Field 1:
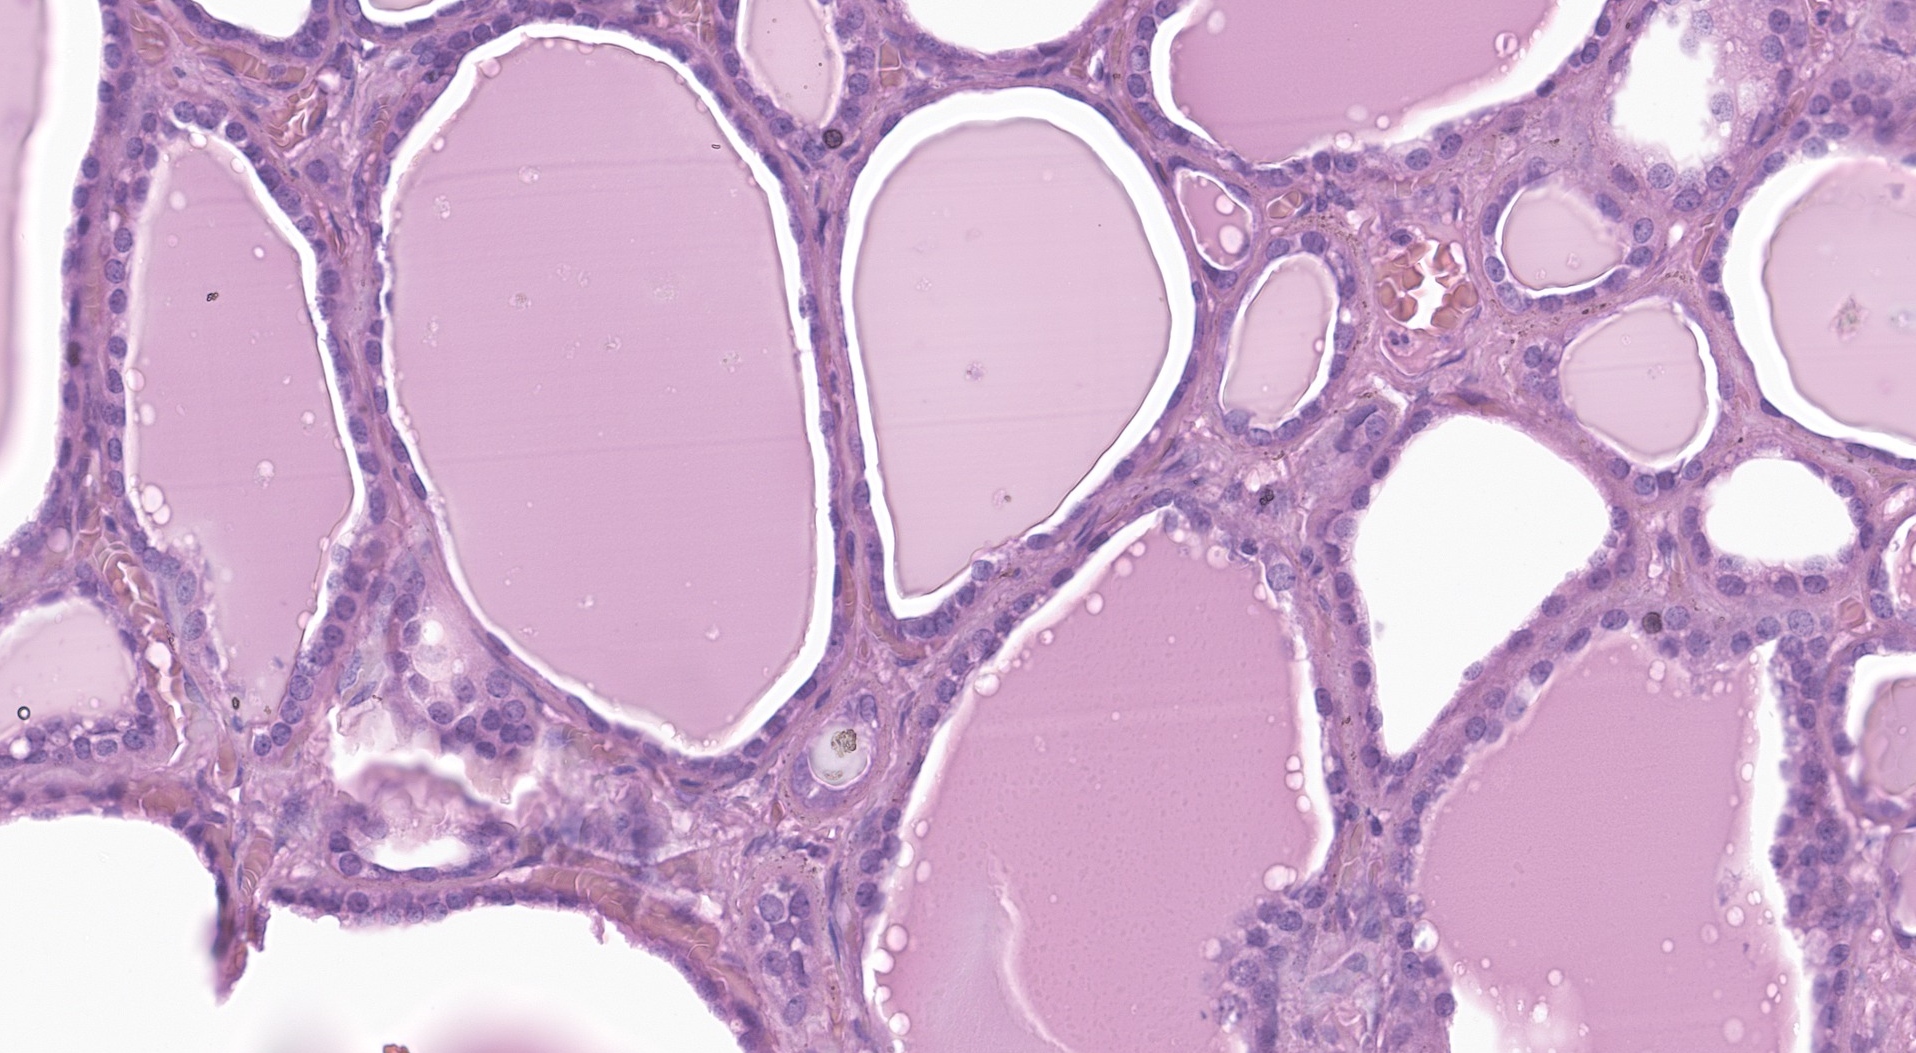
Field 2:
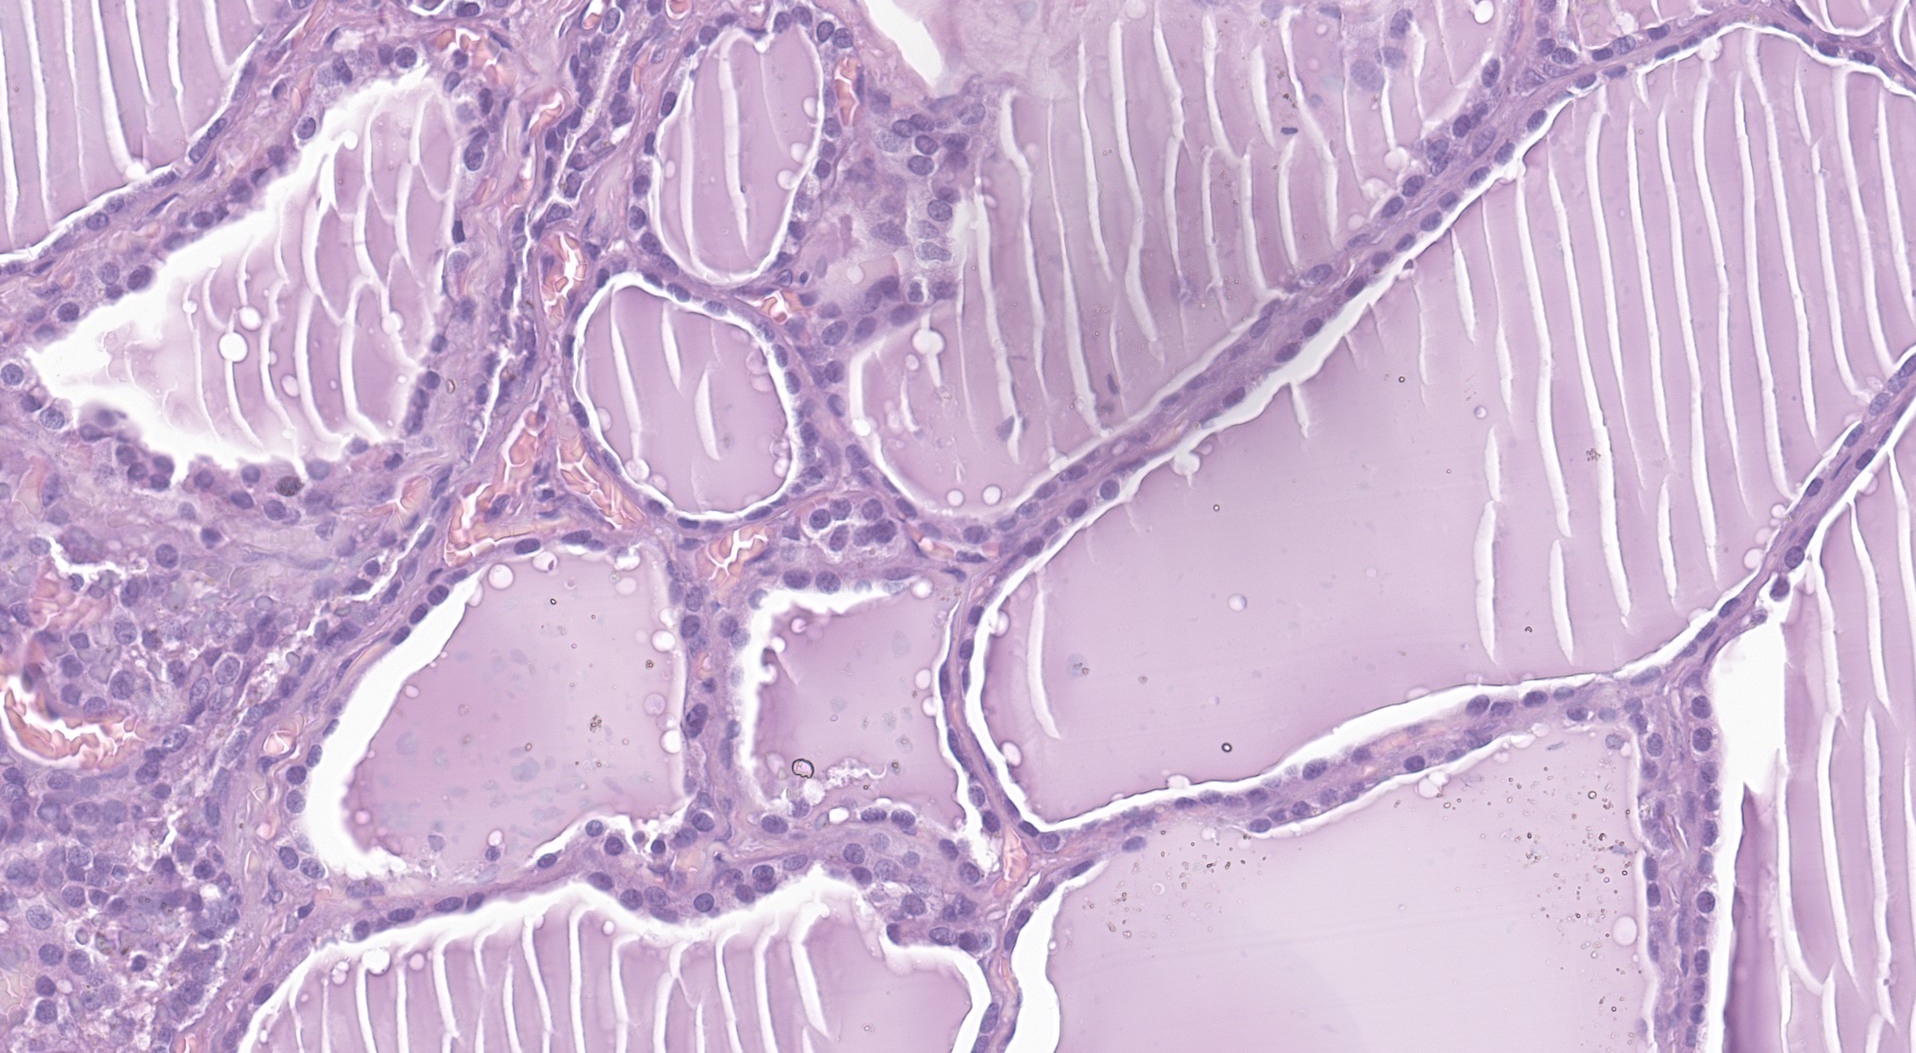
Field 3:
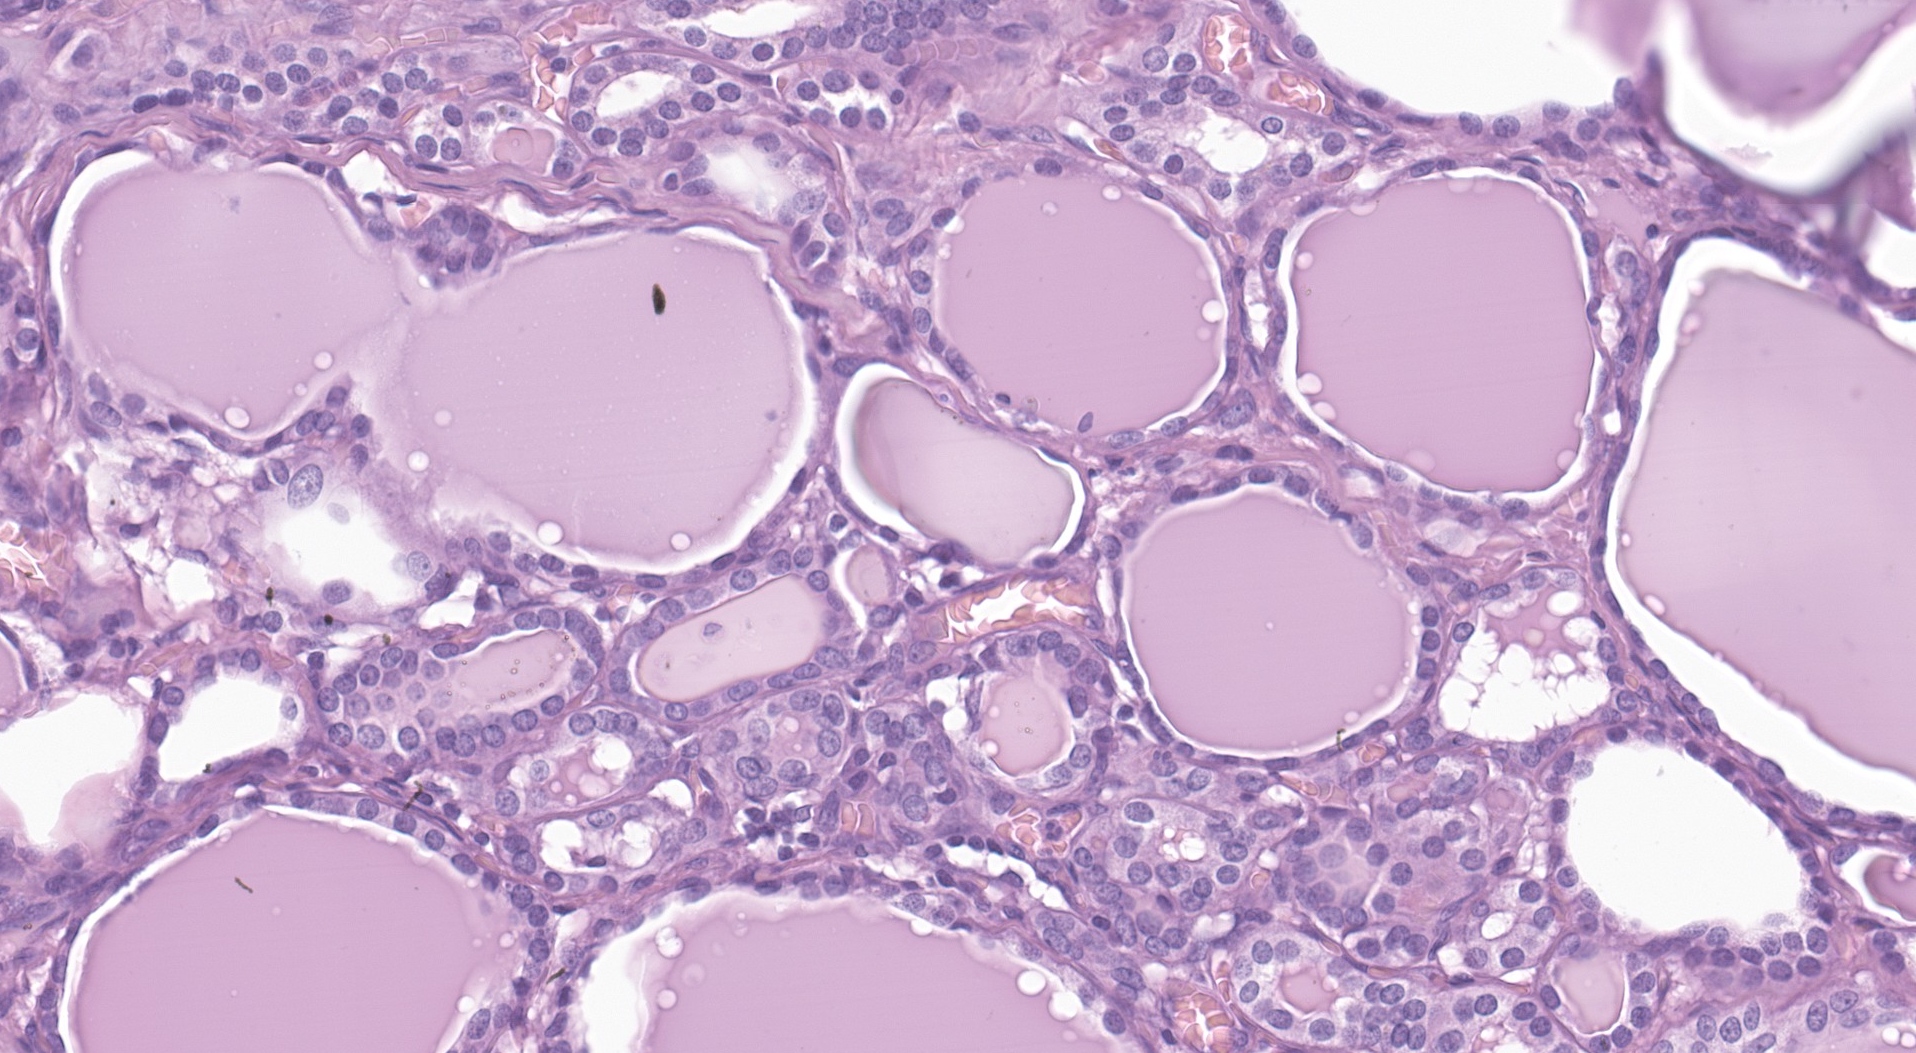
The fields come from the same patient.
Histology of the thyroid, H&E, 40x.
There are no features of papillary thyroid carcinoma.